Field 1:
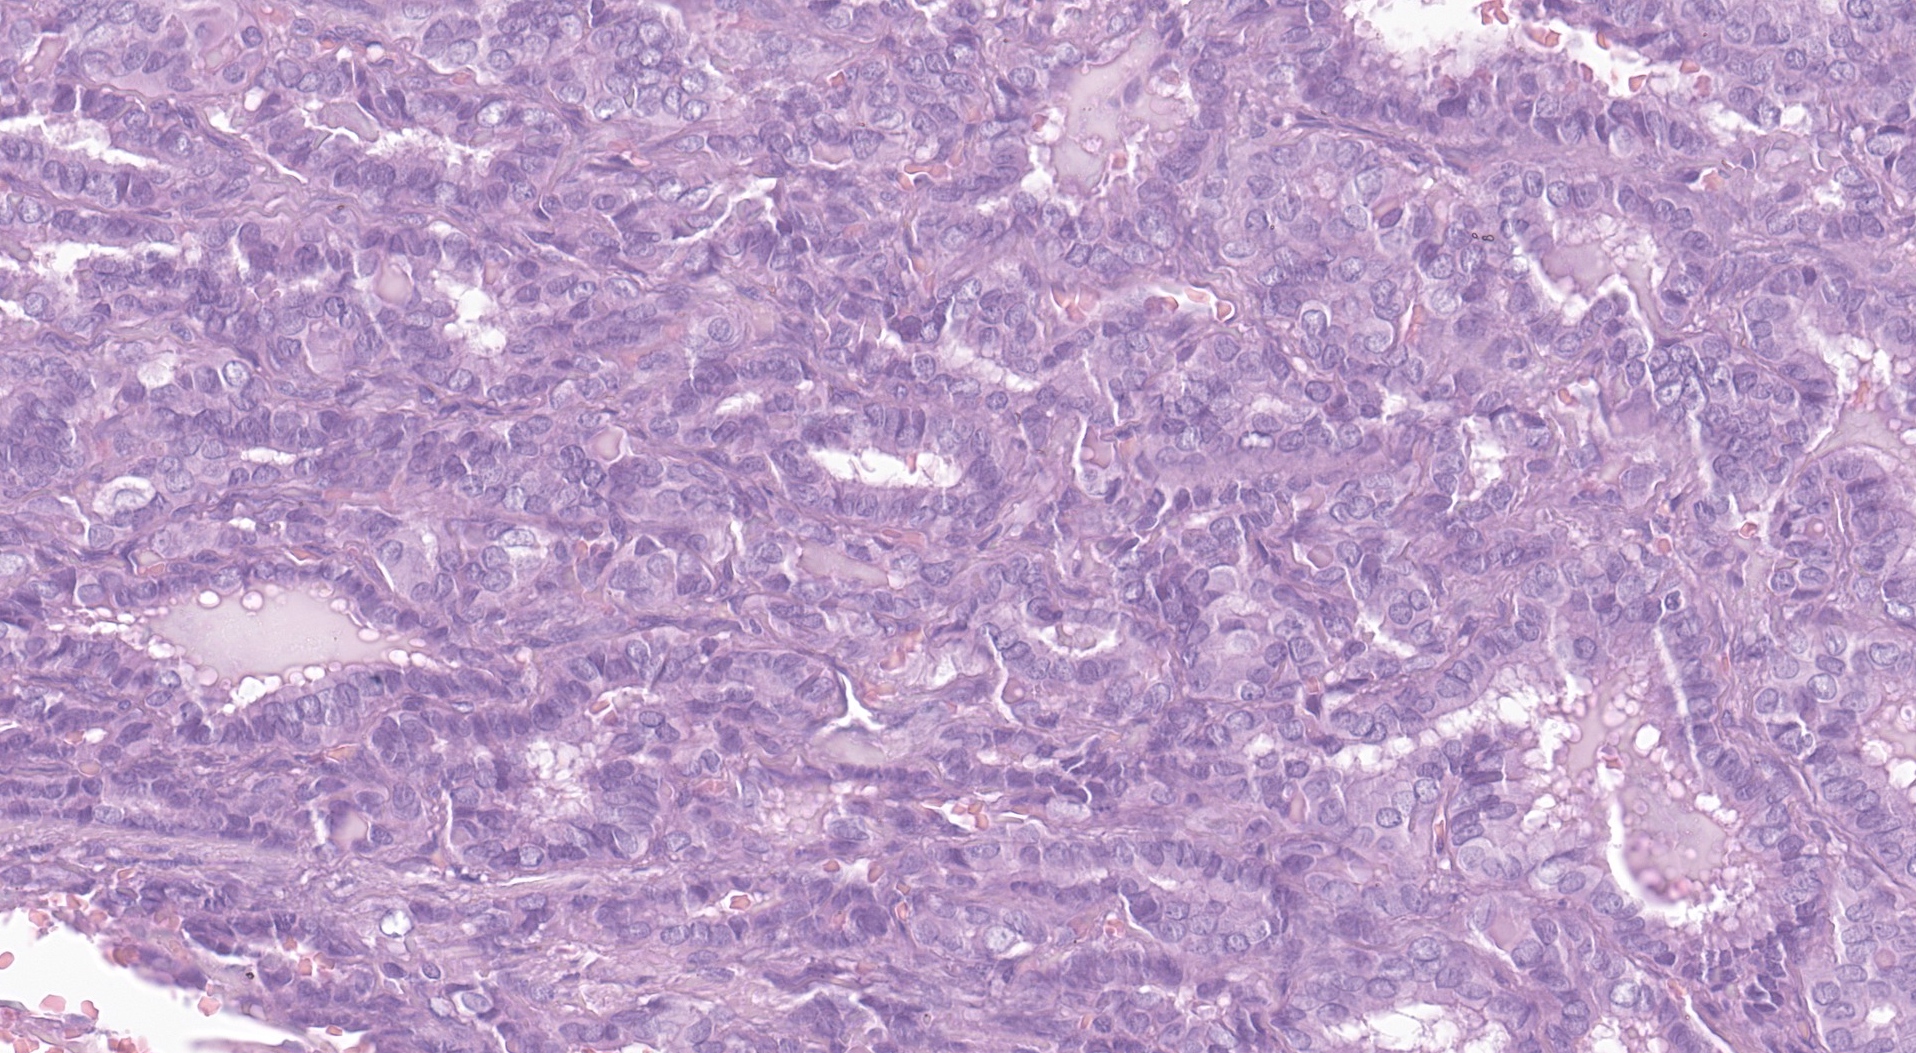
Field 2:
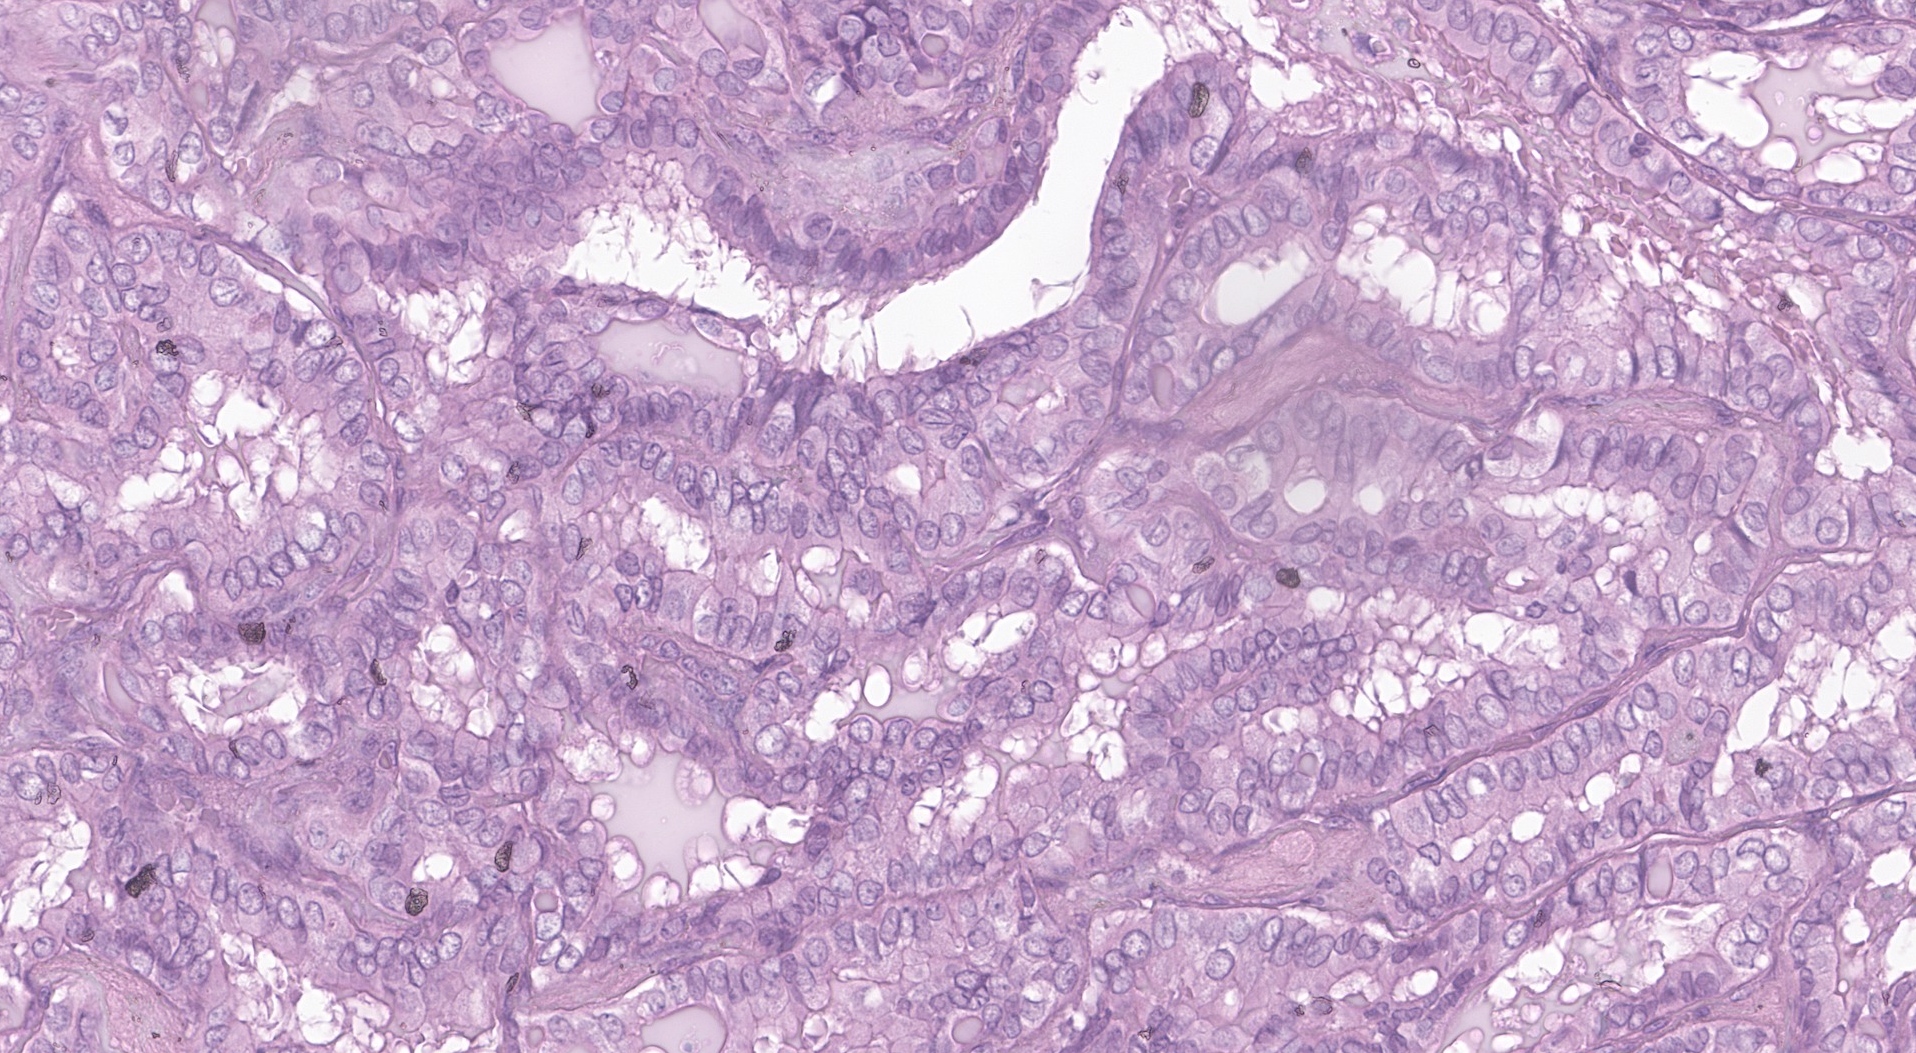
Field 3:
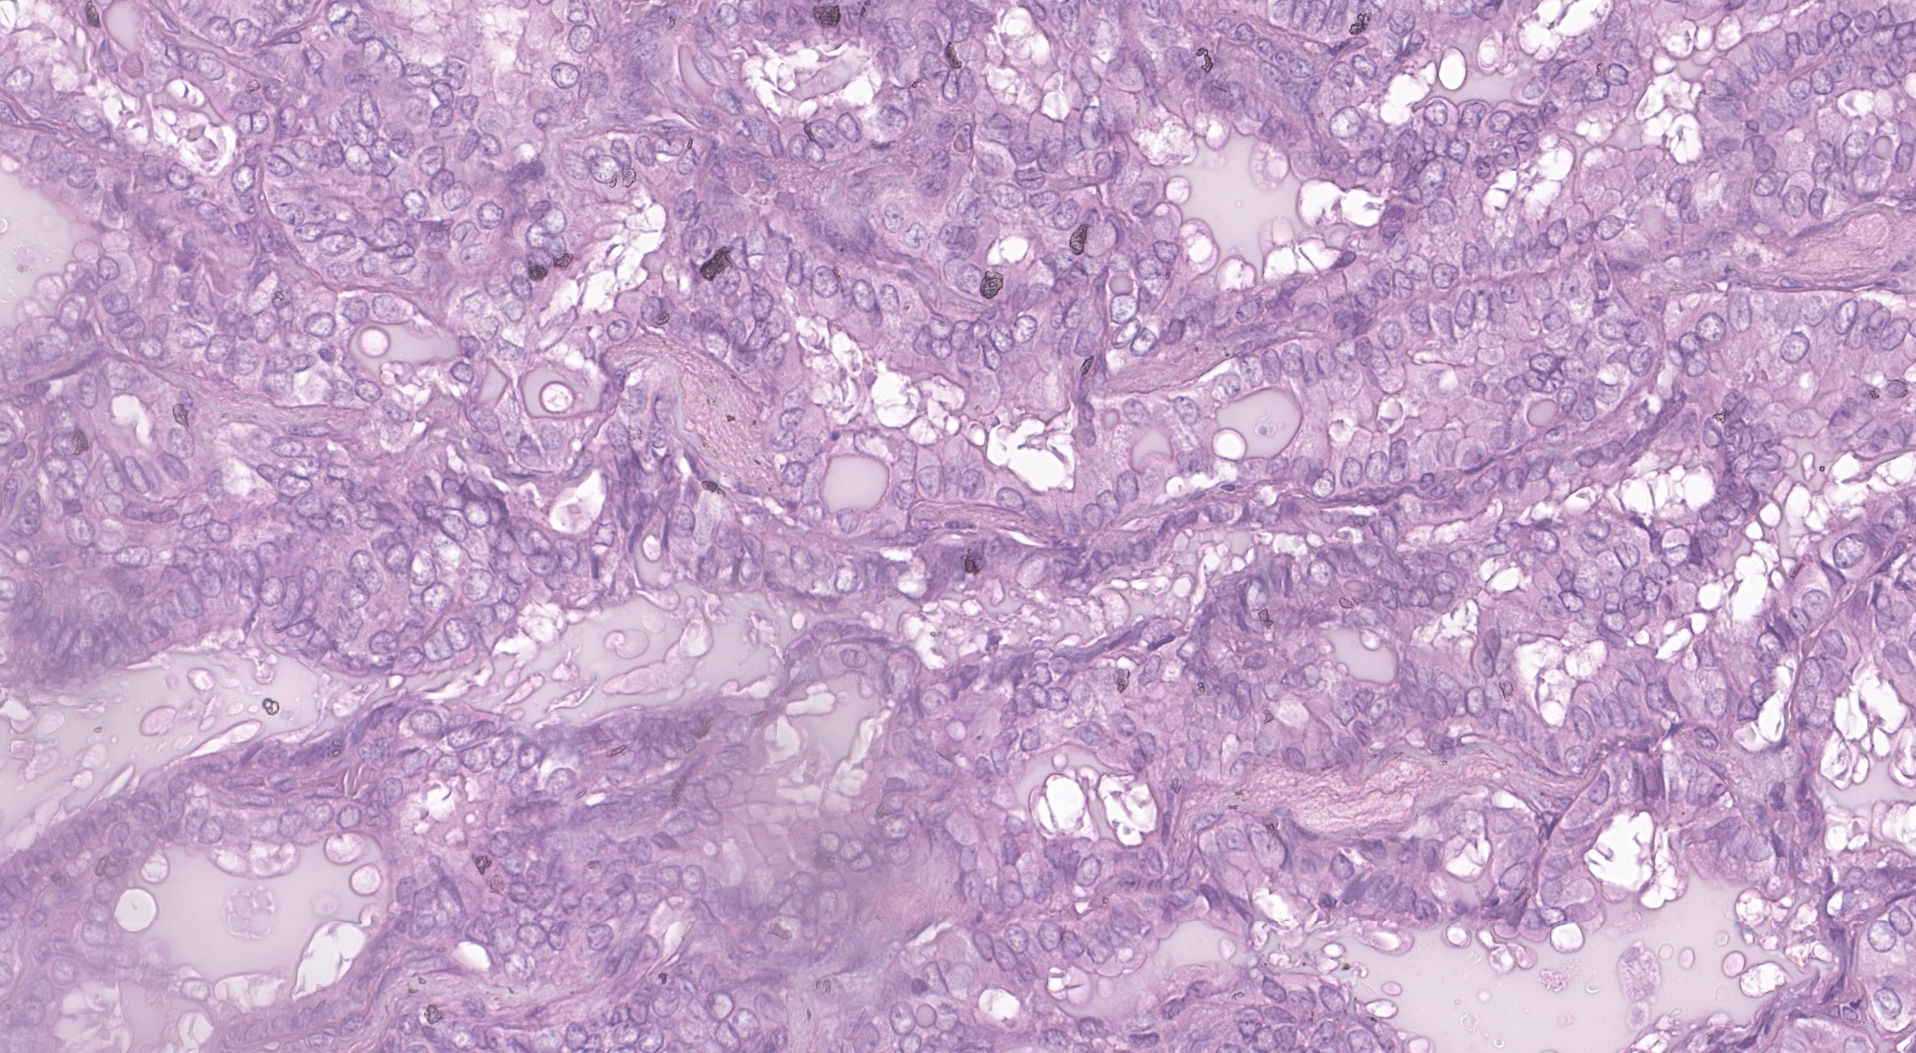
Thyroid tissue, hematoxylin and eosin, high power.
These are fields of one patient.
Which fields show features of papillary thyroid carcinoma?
Fields 1, 2 and 3.